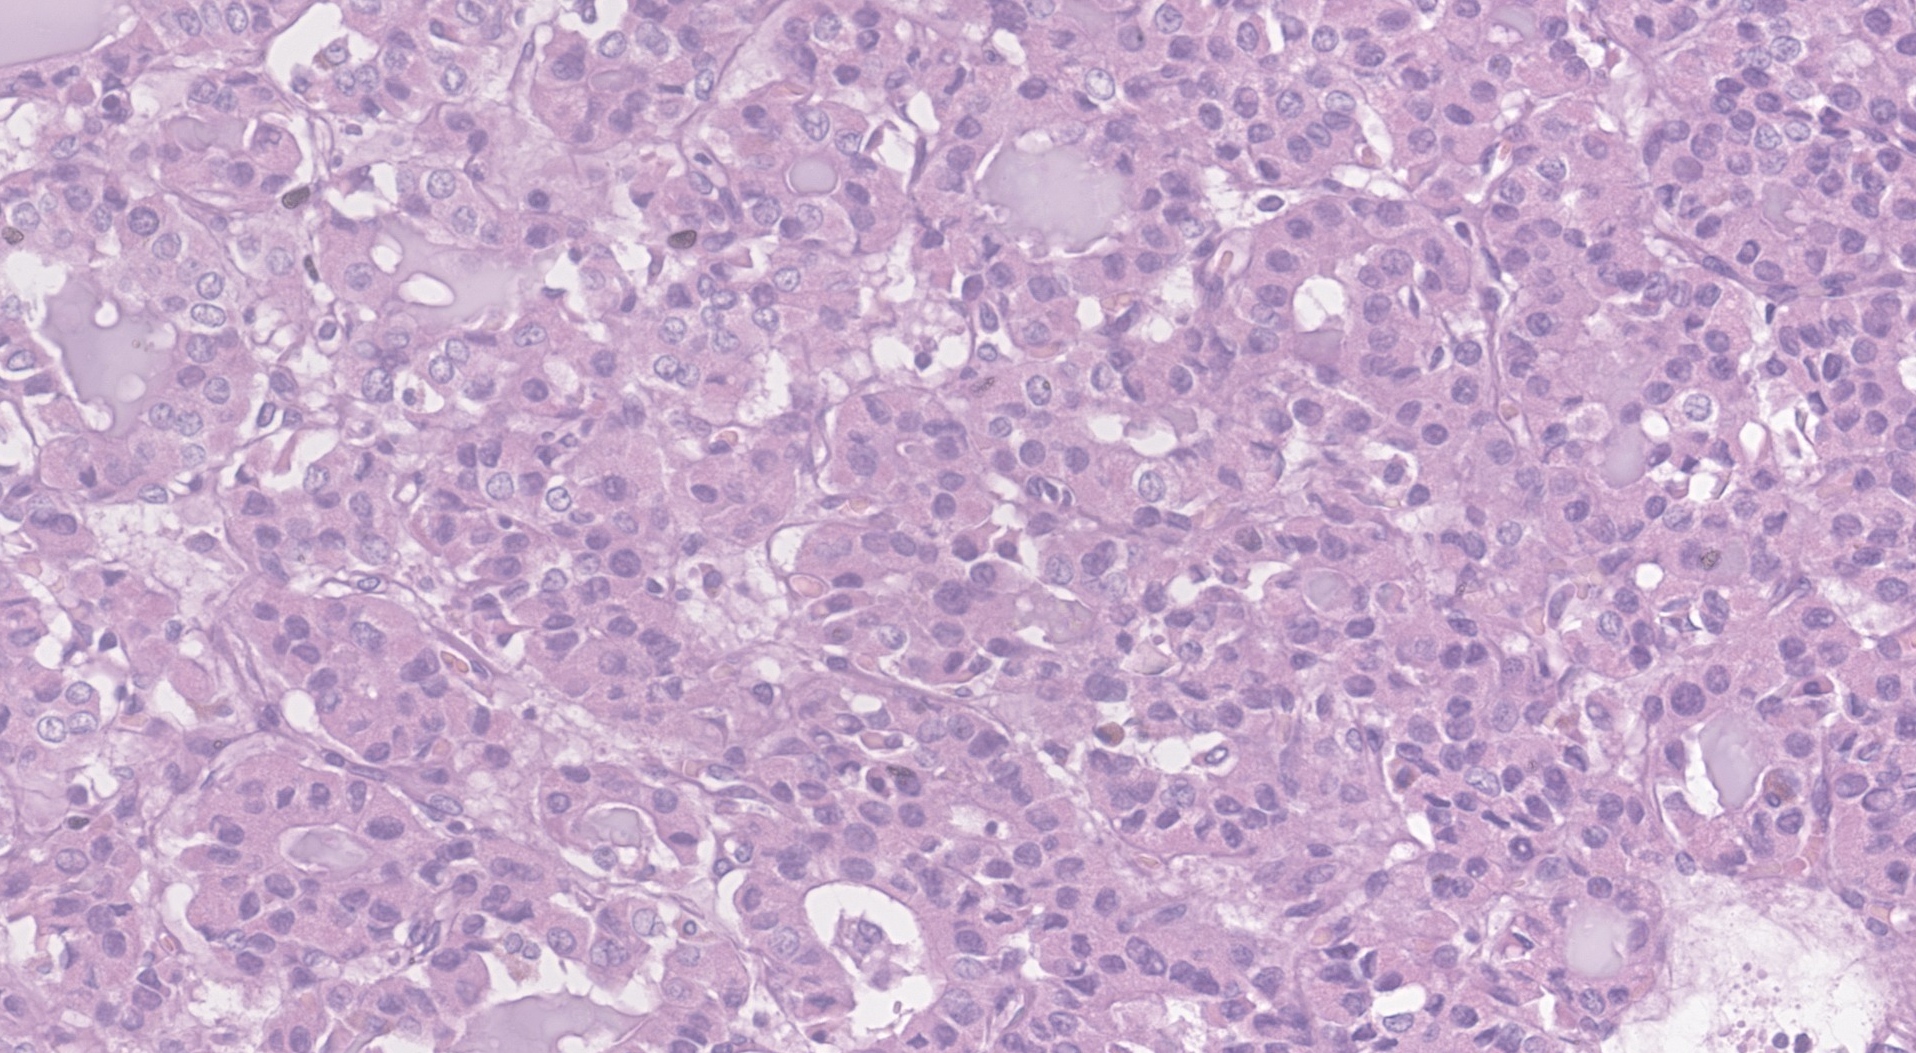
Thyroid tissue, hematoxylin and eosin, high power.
The tissue shows features of papillary thyroid carcinoma.